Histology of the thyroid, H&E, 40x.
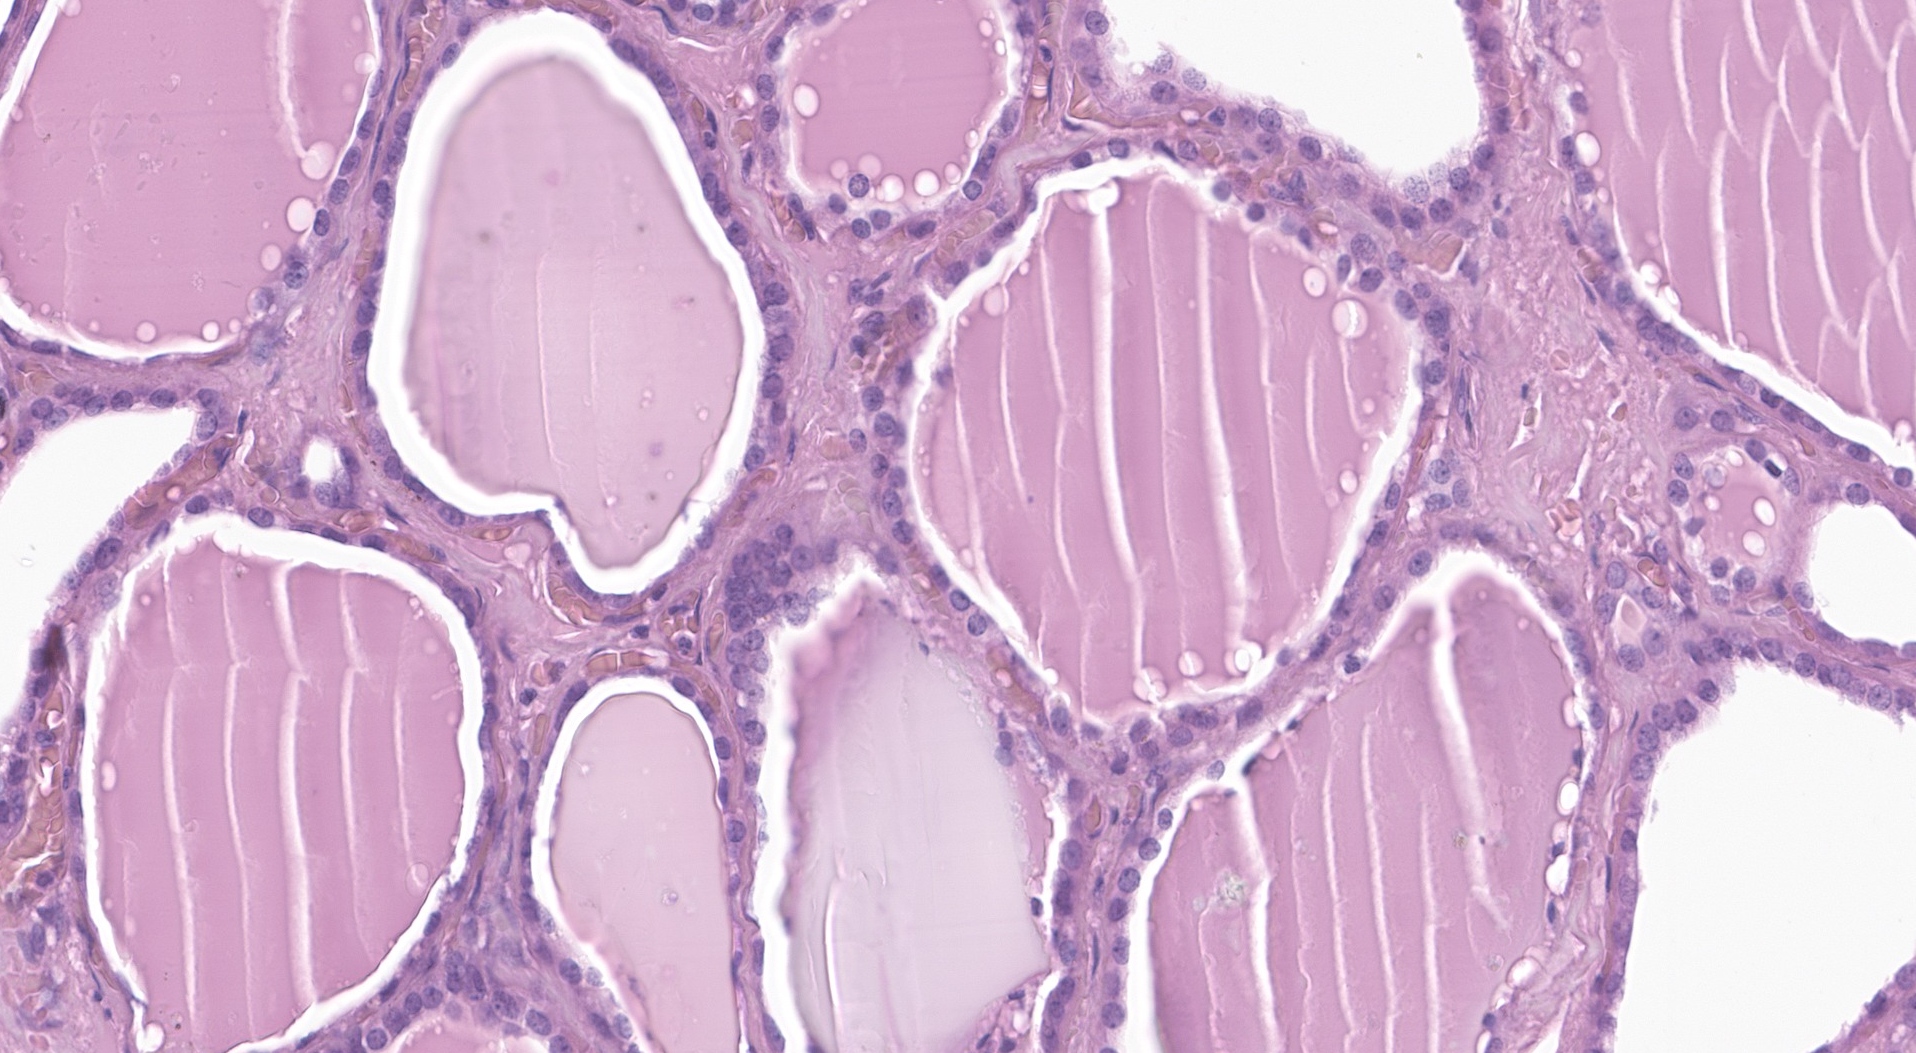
Findings: no features of papillary thyroid carcinoma.